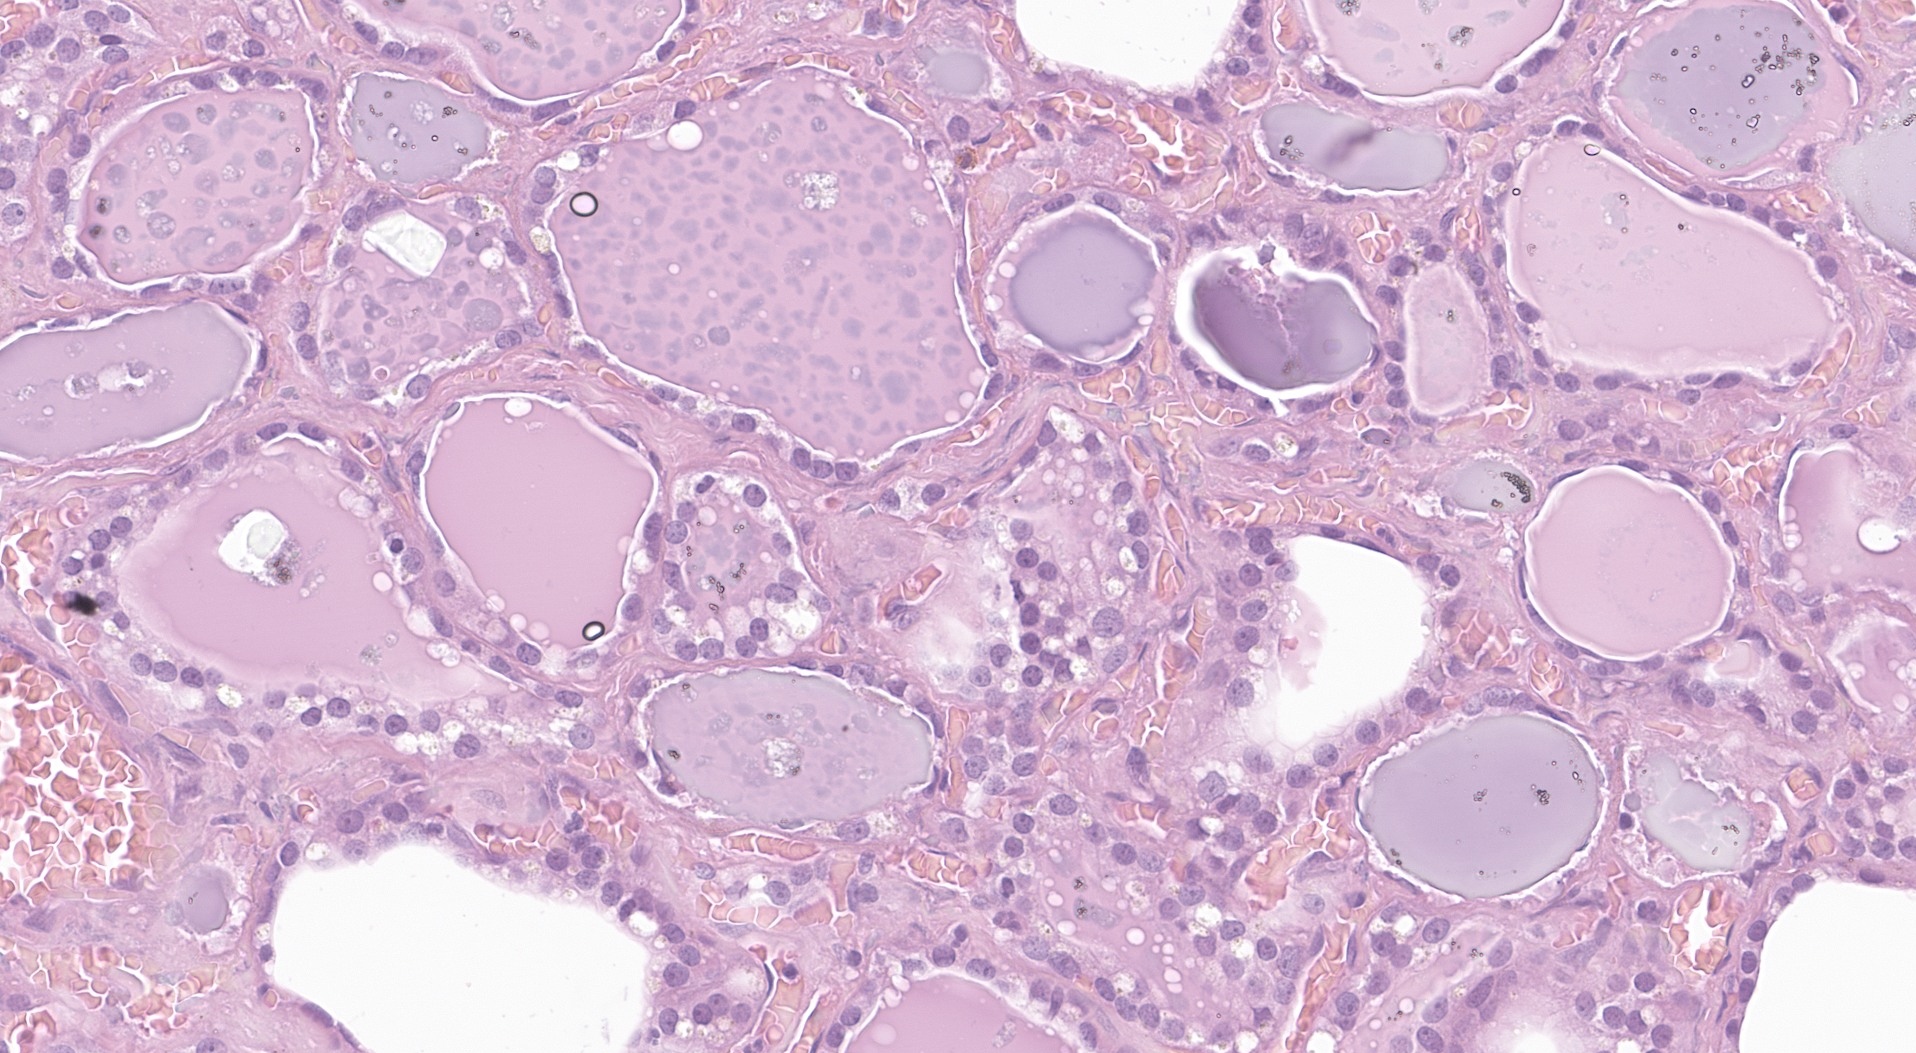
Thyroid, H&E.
There are no features of papillary thyroid carcinoma.